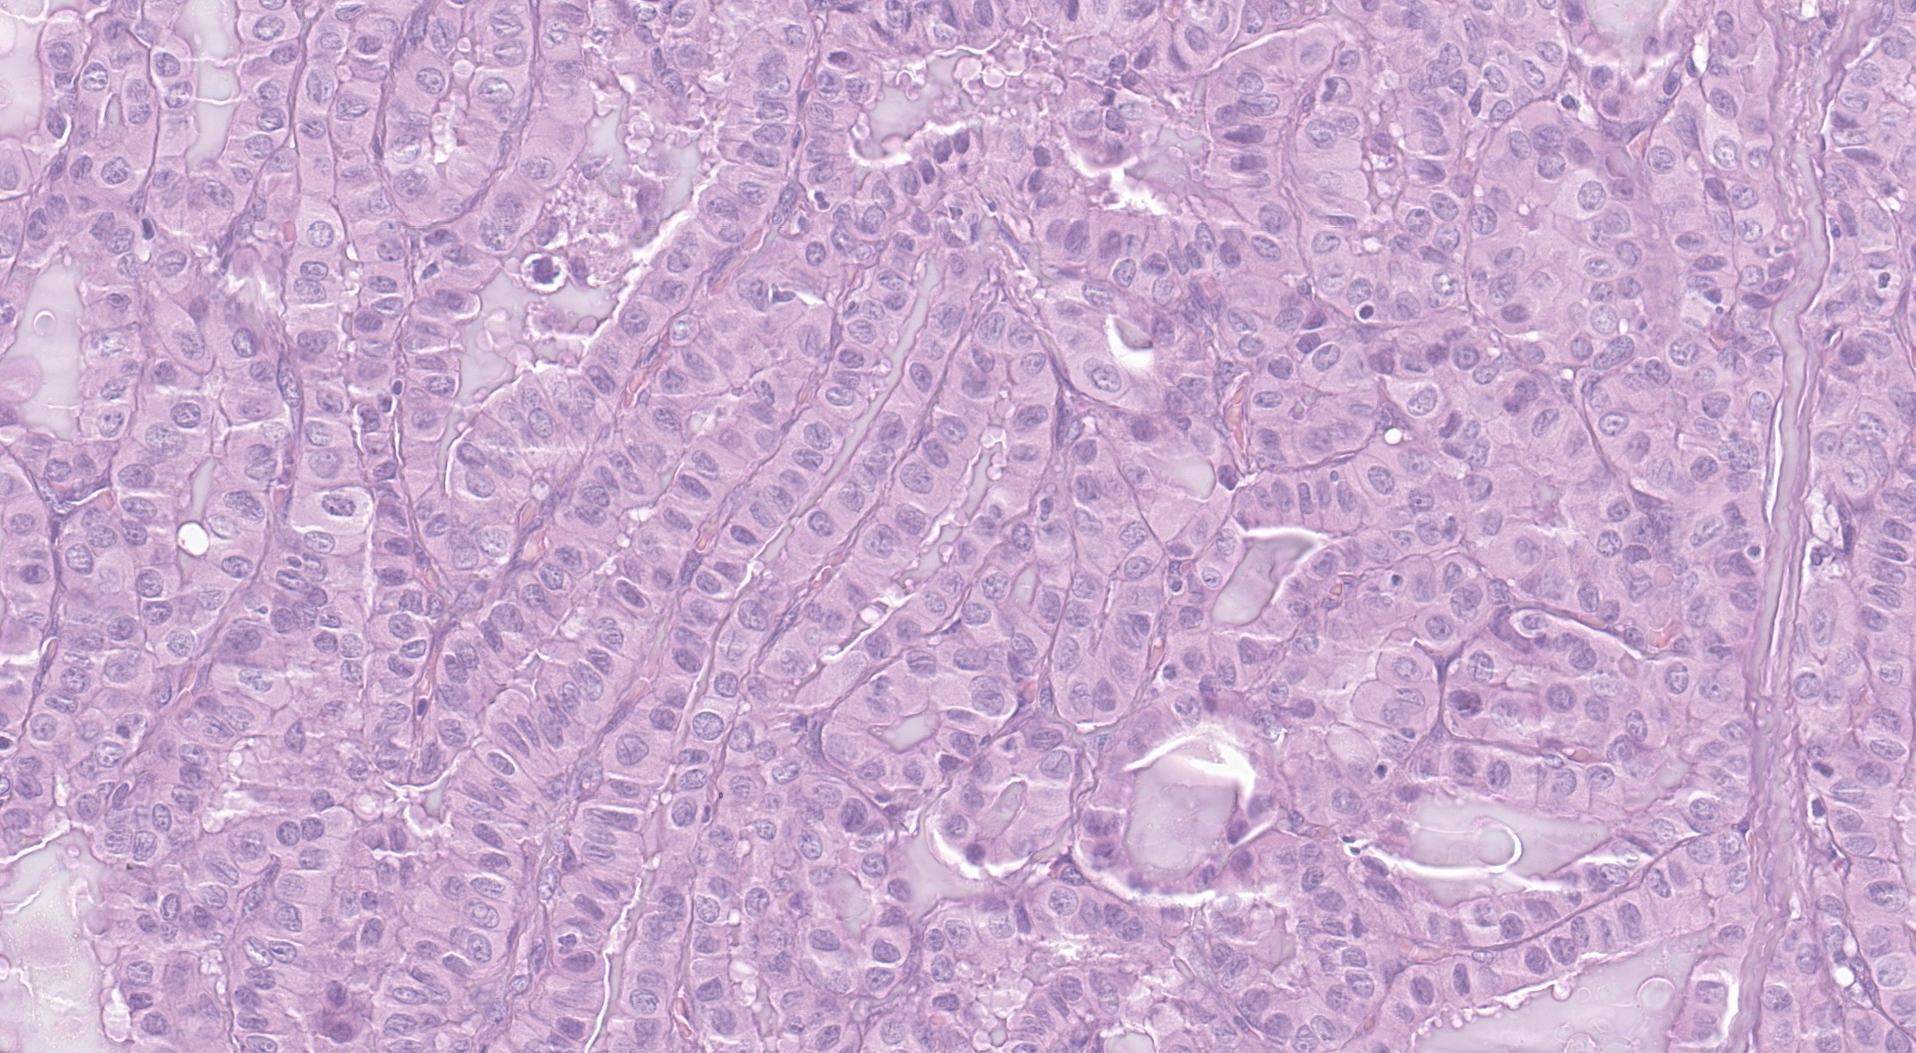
Thyroid, H&E.
Microscopy: consistent with papillary carcinoma.